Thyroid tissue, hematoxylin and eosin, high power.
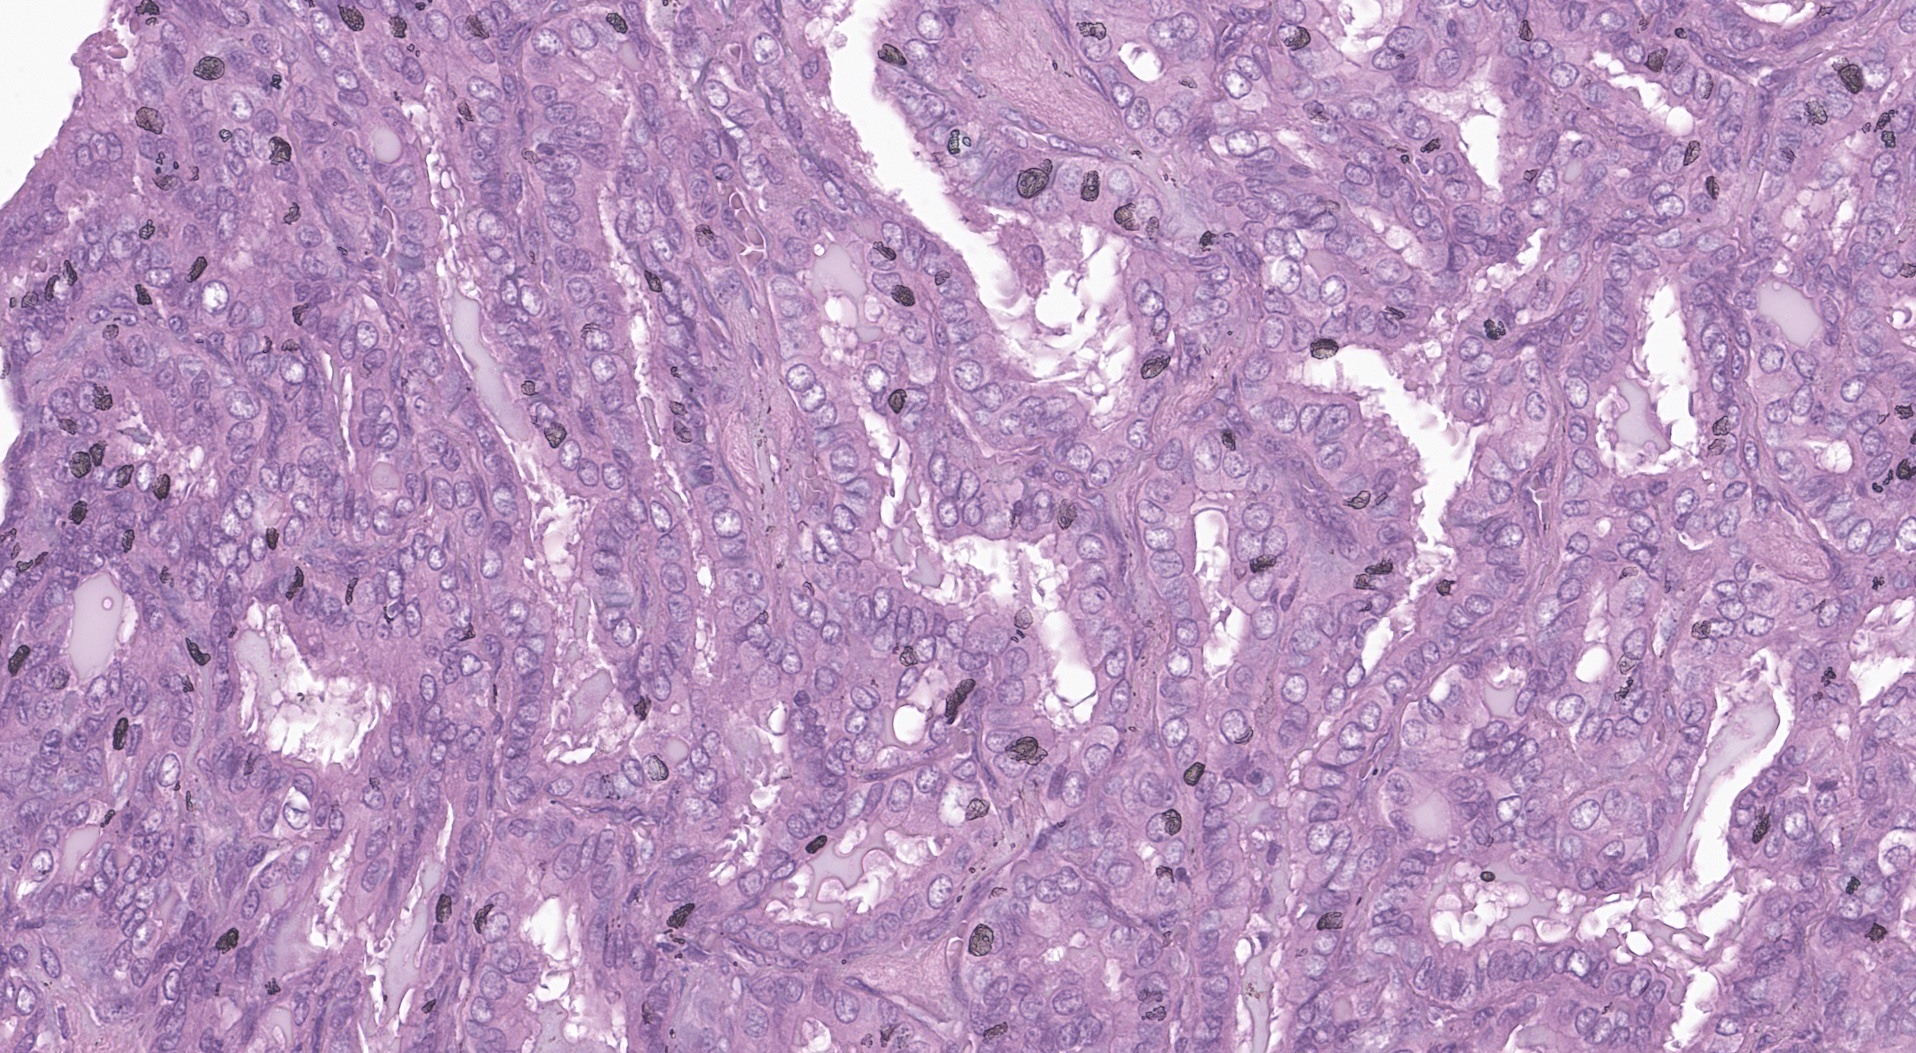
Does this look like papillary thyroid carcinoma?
Yes. The findings are consistent with papillary carcinoma of the thyroid.